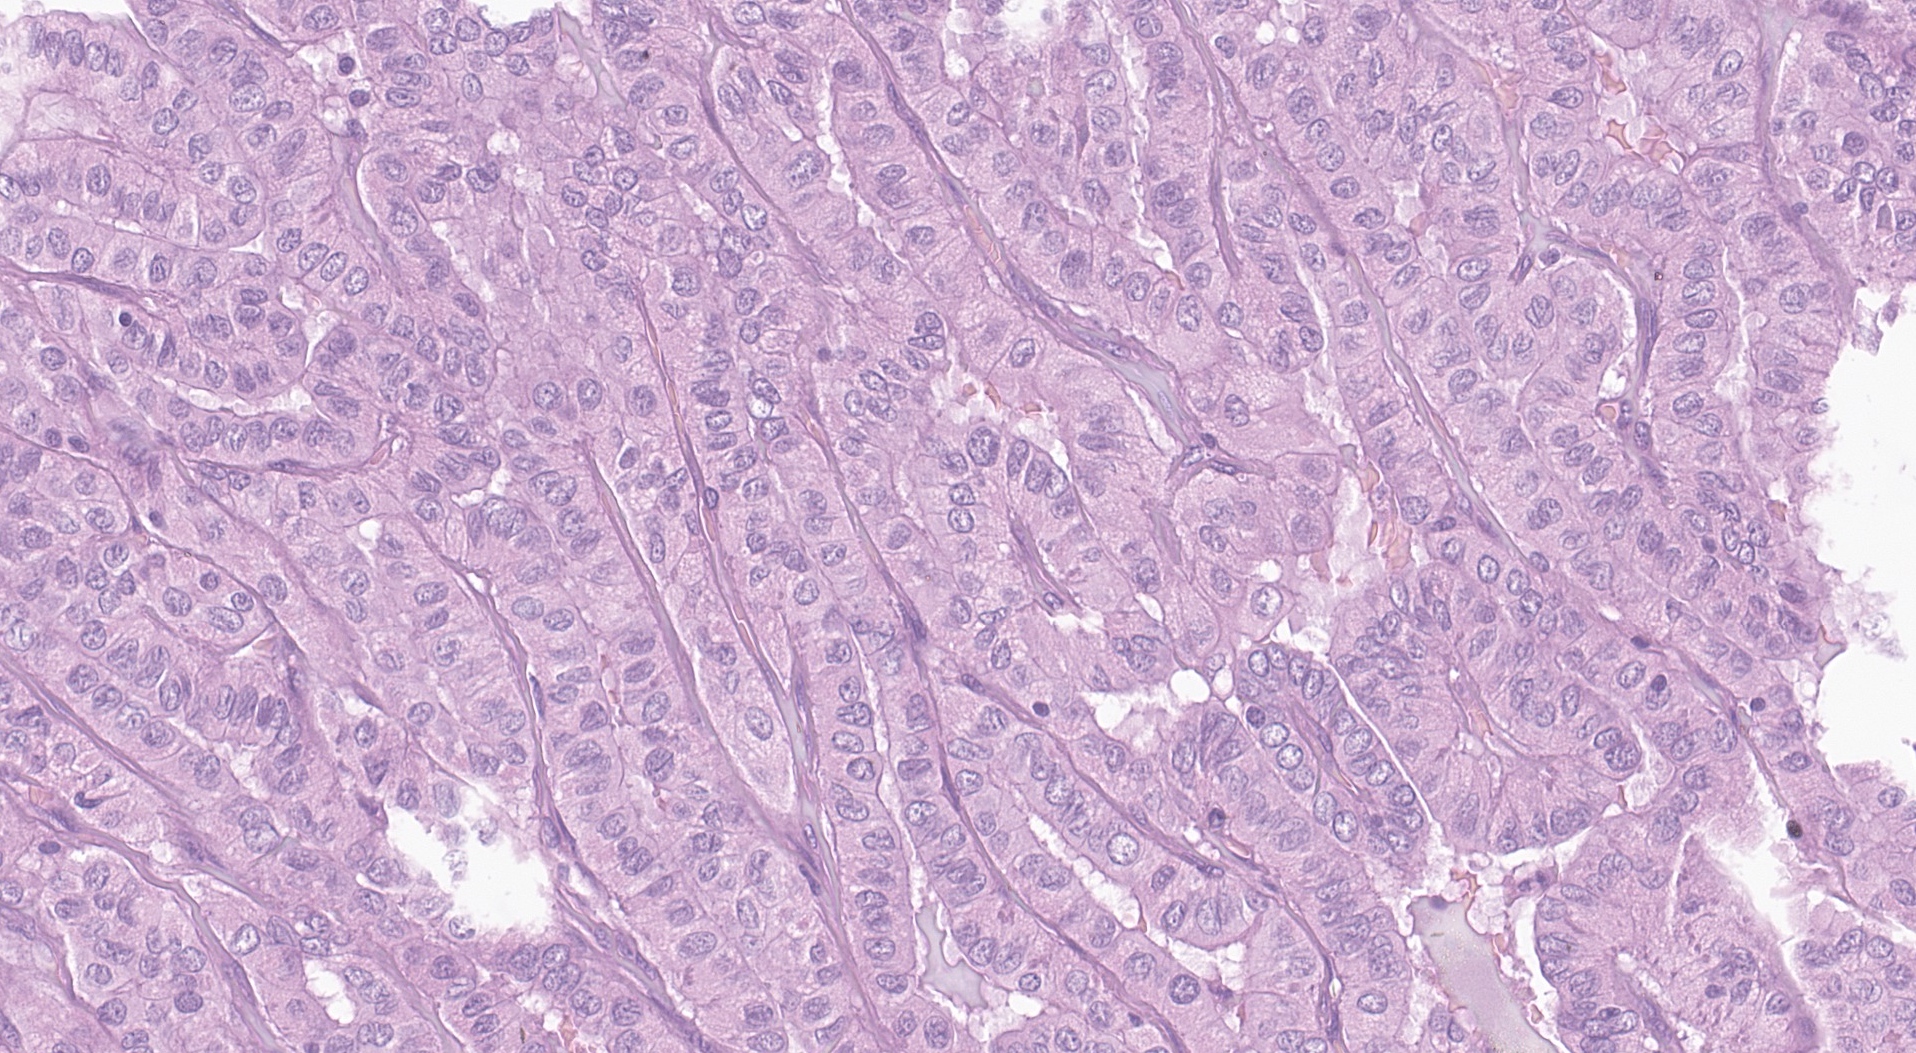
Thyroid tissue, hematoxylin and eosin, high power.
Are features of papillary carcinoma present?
Yes. The tissue shows features of papillary thyroid carcinoma.